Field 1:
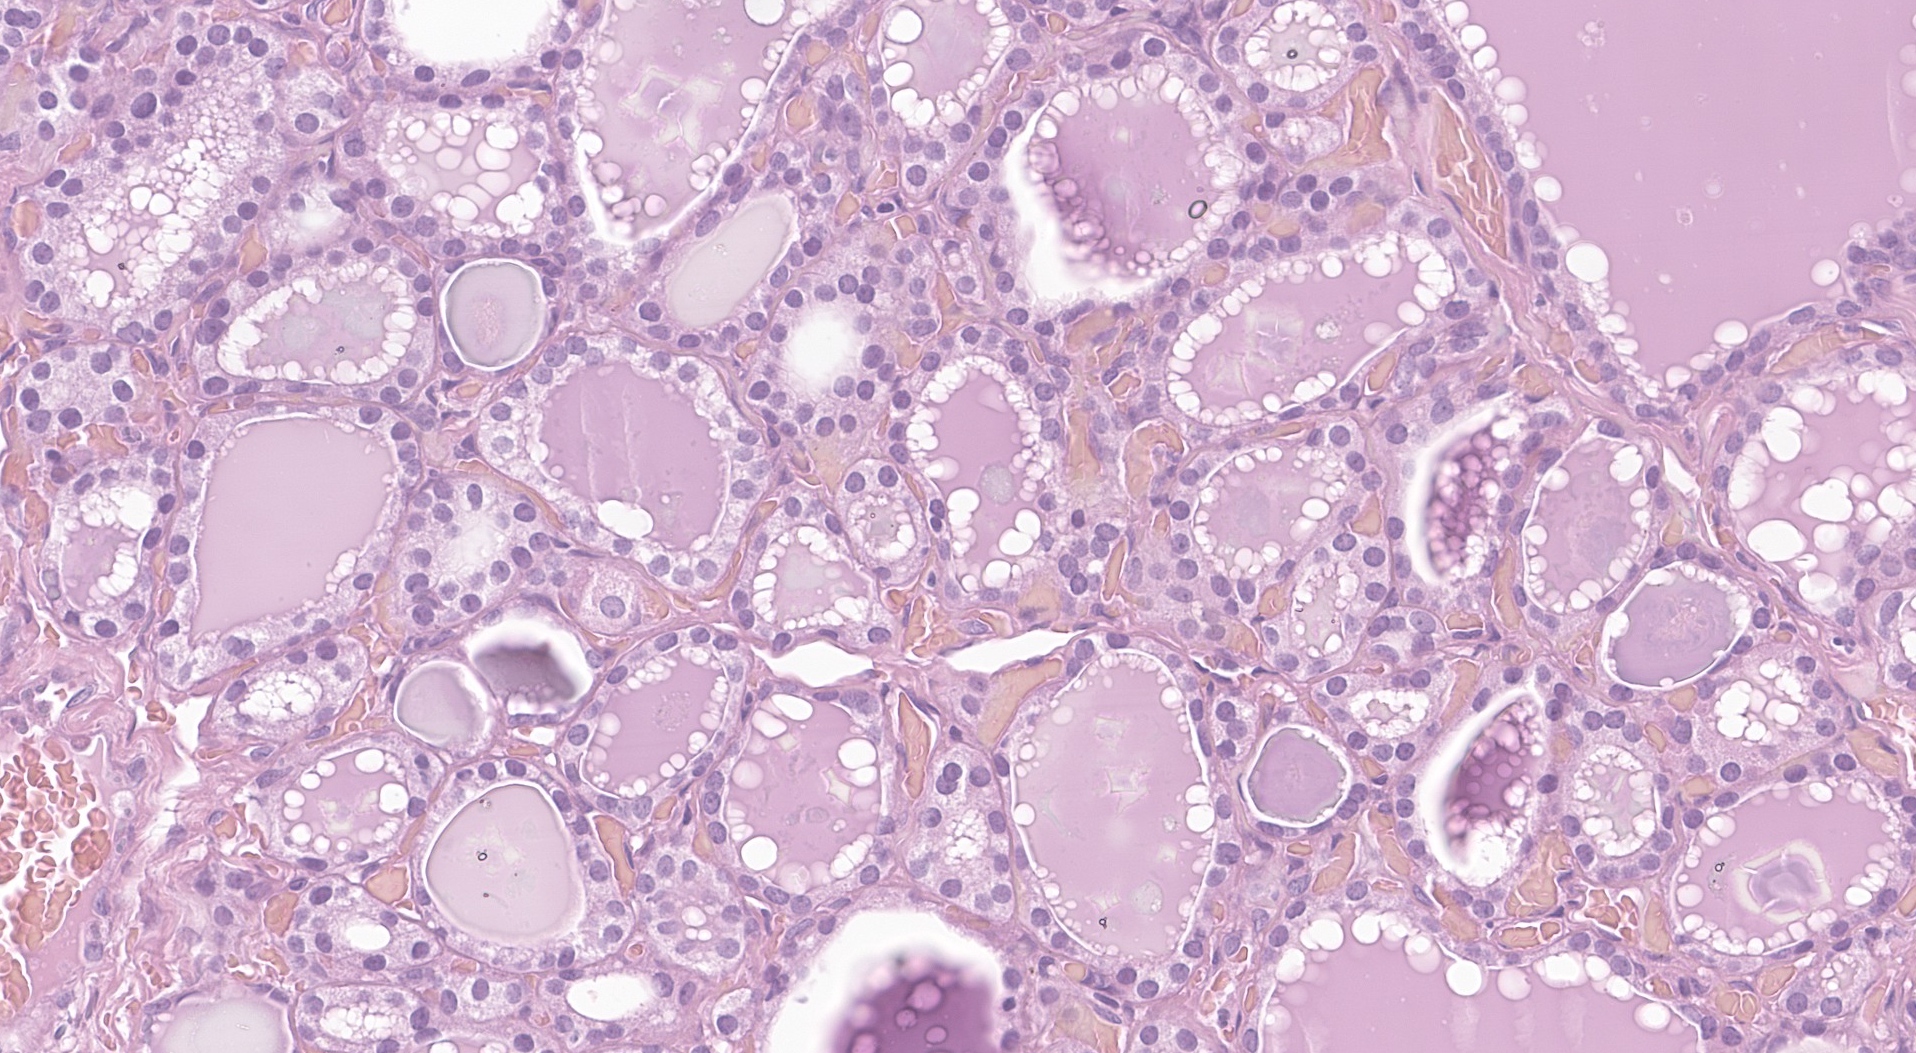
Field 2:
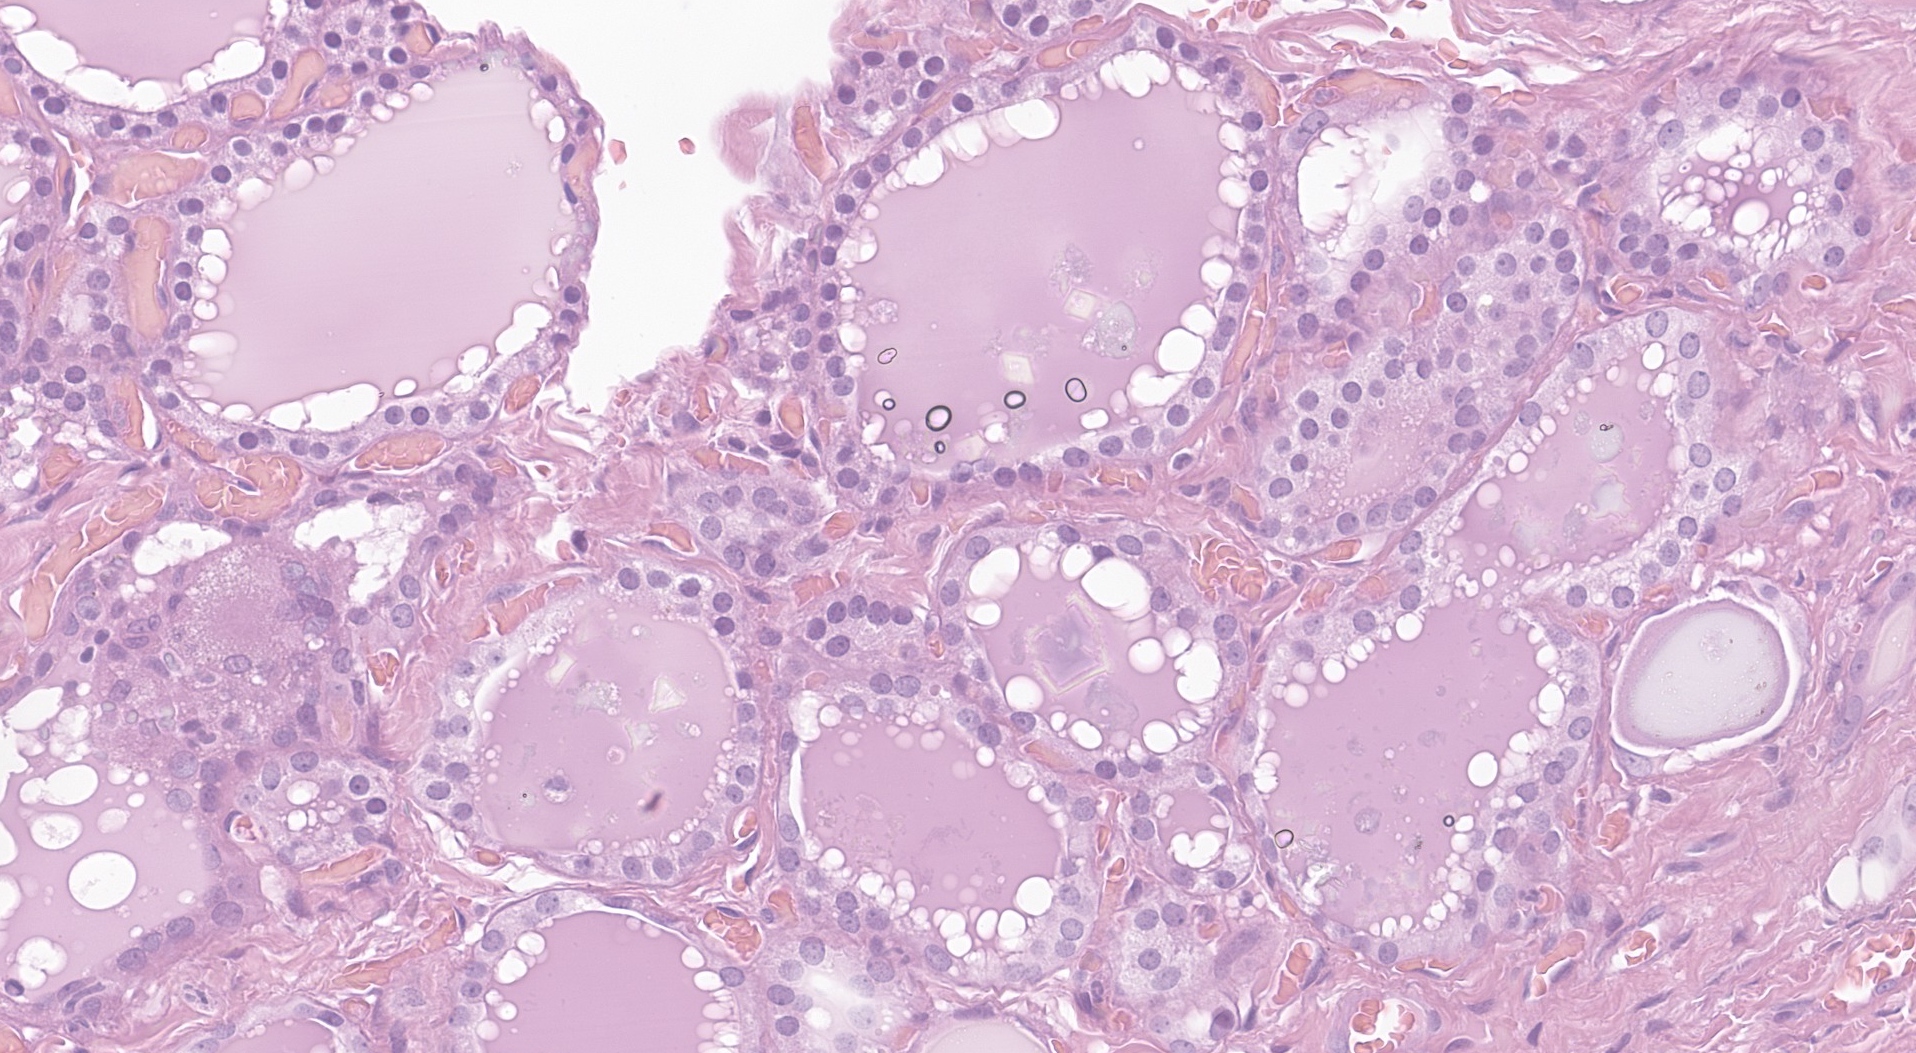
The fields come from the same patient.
Histology of the thyroid, H&E, 40x.
Microscopy: thyroid tissue without features of papillary carcinoma.